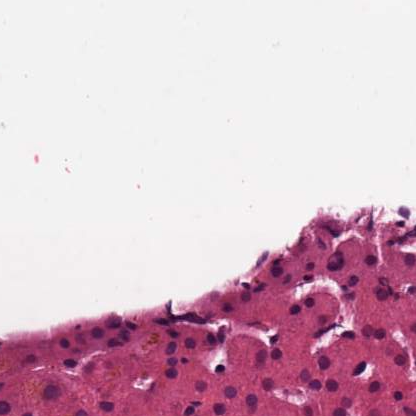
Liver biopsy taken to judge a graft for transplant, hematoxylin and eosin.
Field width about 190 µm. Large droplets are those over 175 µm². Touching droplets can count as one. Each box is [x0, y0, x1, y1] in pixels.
No steatosis in this field.